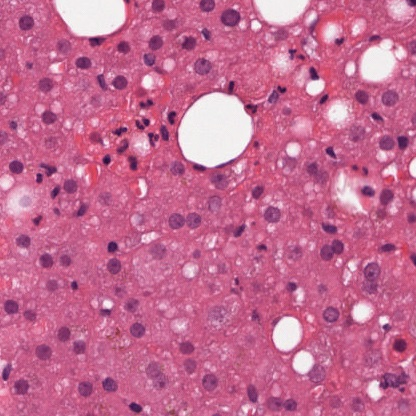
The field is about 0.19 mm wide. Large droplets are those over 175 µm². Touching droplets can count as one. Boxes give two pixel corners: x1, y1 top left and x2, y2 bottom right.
H&E section of a liver graft biopsy.
Steatosis: about 8% of the tissue area
Pattern: a mix of large and small droplets
Droplets: 4 large droplets (about 5% of the tissue) and about 35 small droplets